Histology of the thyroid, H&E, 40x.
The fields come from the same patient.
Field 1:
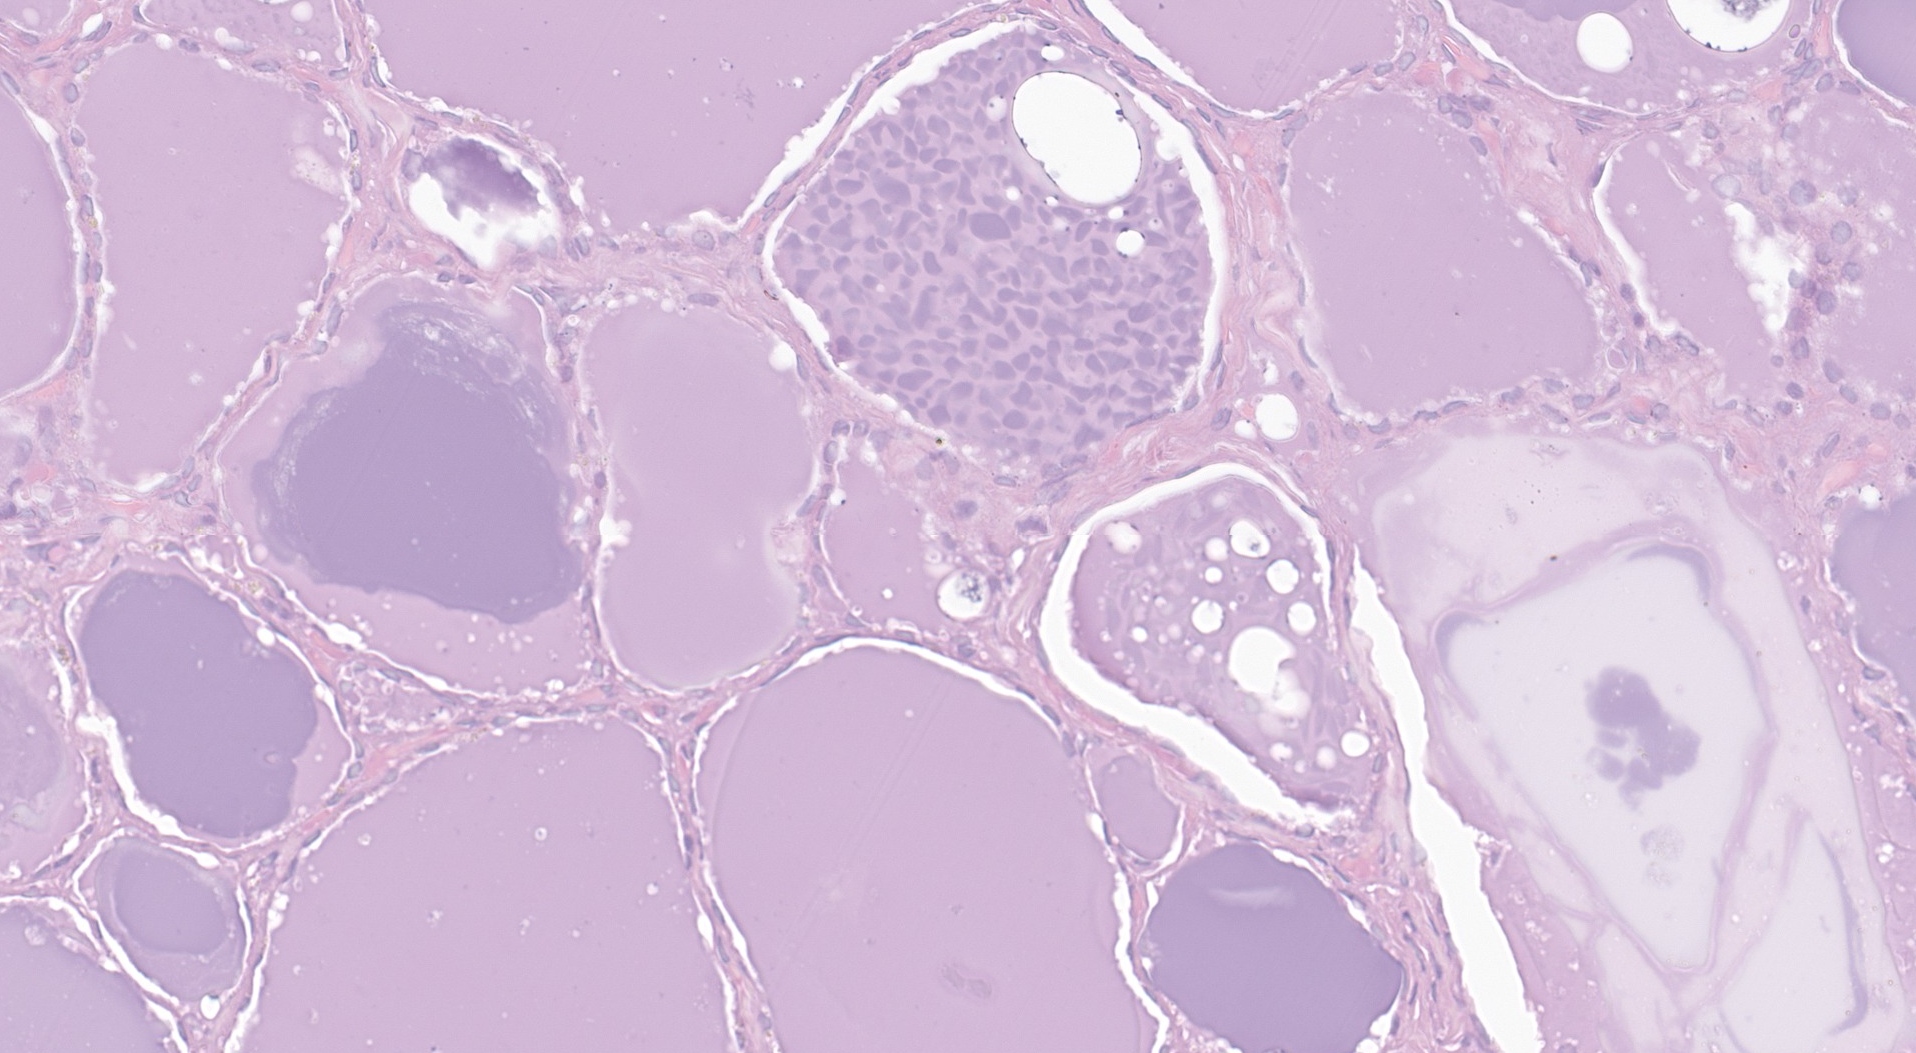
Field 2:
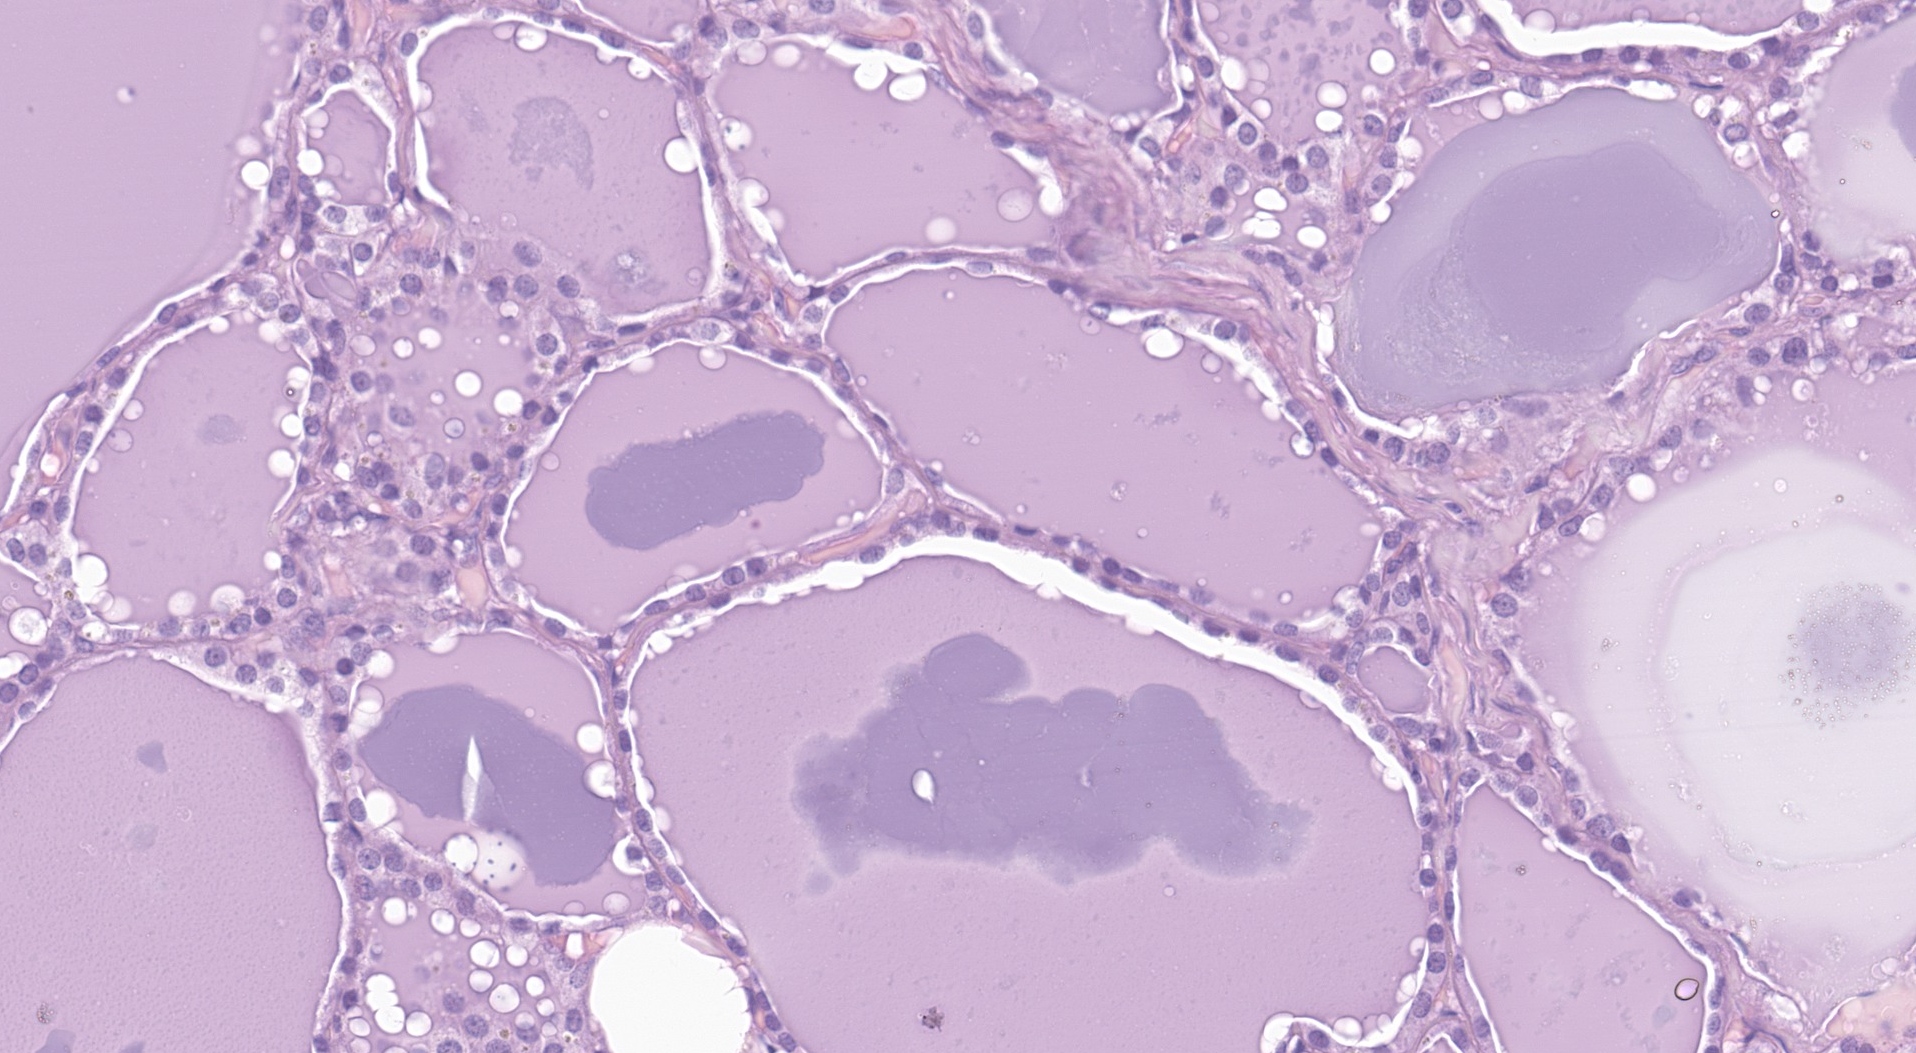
This thyroid tissue does not look like papillary carcinoma.